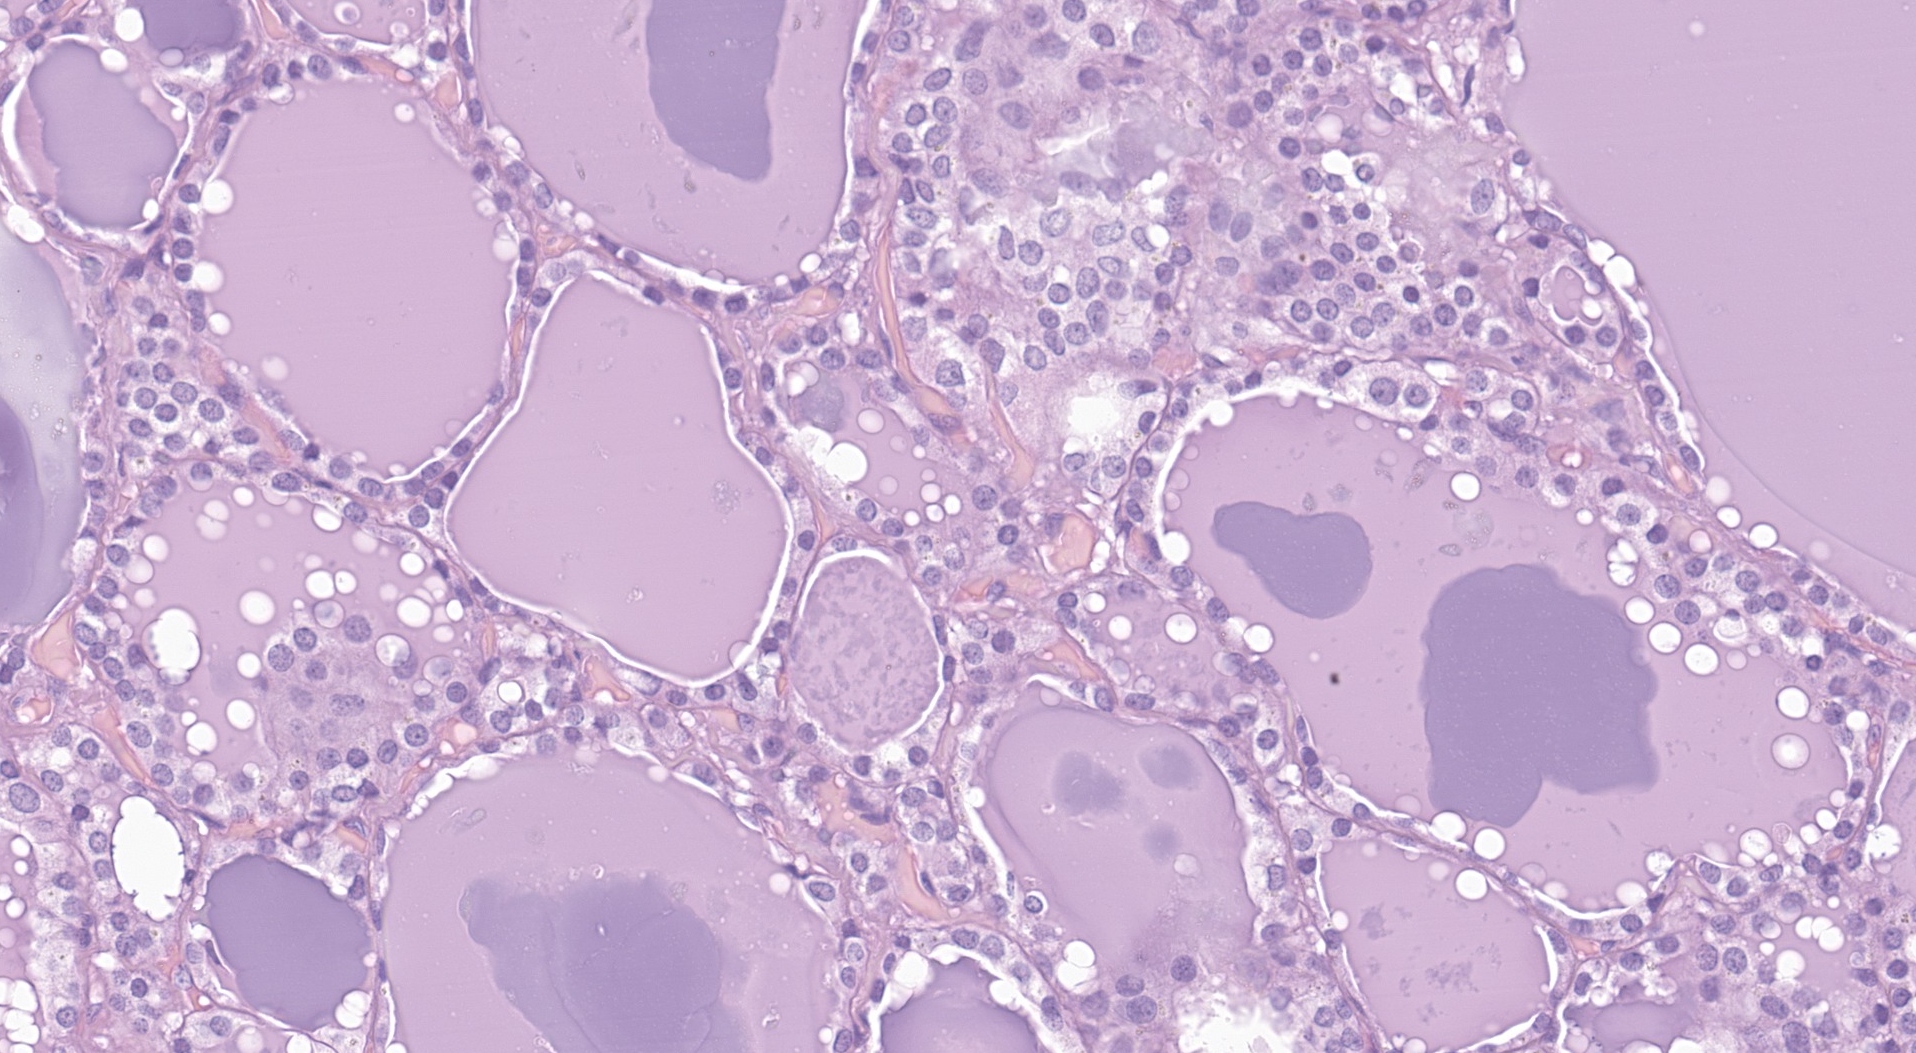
Thyroid, H&E.
Findings: no features of papillary thyroid carcinoma.